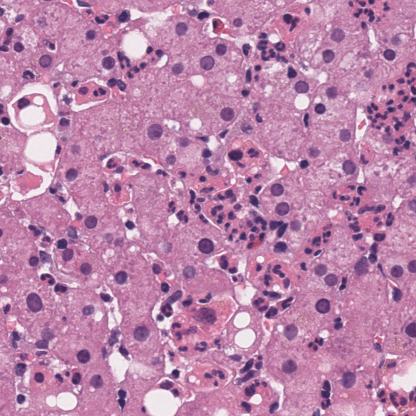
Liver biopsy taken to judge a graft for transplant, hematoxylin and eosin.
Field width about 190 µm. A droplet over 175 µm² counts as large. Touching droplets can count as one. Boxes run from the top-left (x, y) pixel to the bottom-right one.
Steatosis: about 2.4% of the tissue area
Pattern: only small droplets
Droplets: about 20 small droplets